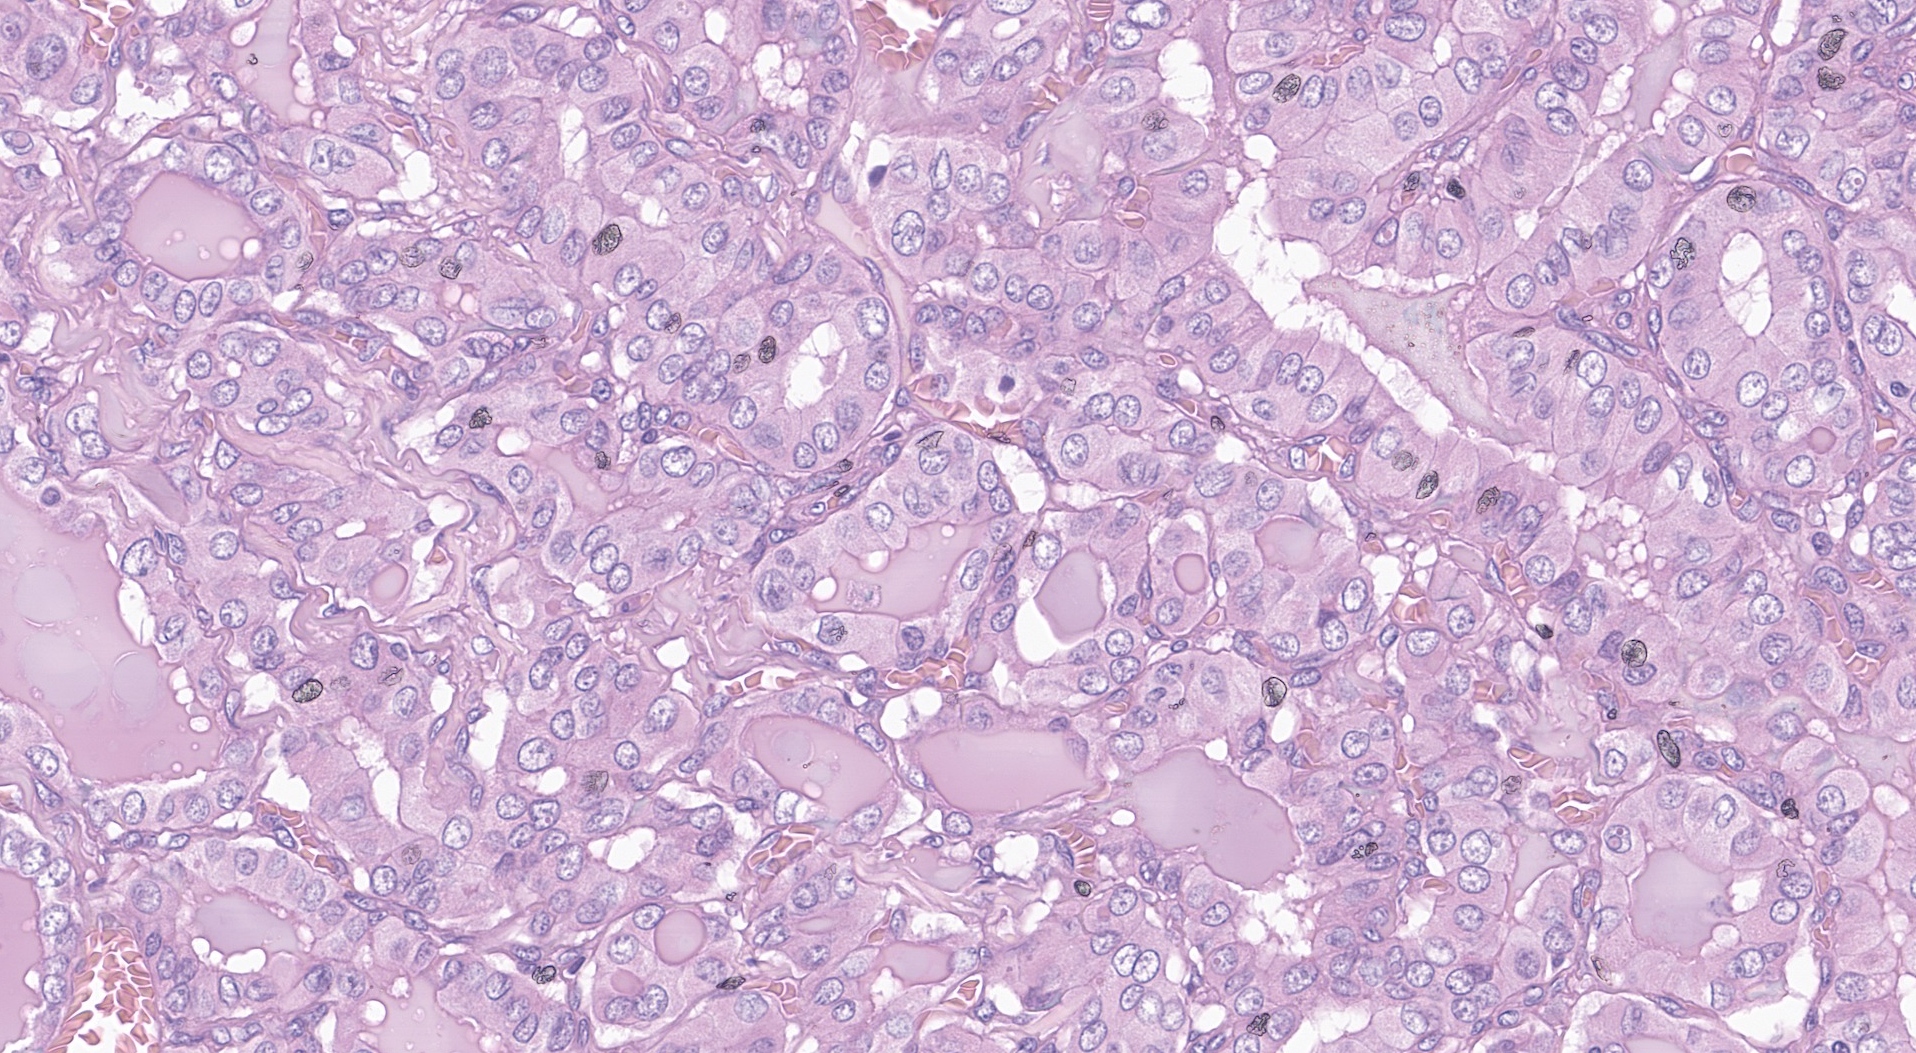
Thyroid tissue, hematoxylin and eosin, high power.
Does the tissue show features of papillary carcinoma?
Yes. The appearance is that of papillary thyroid carcinoma.